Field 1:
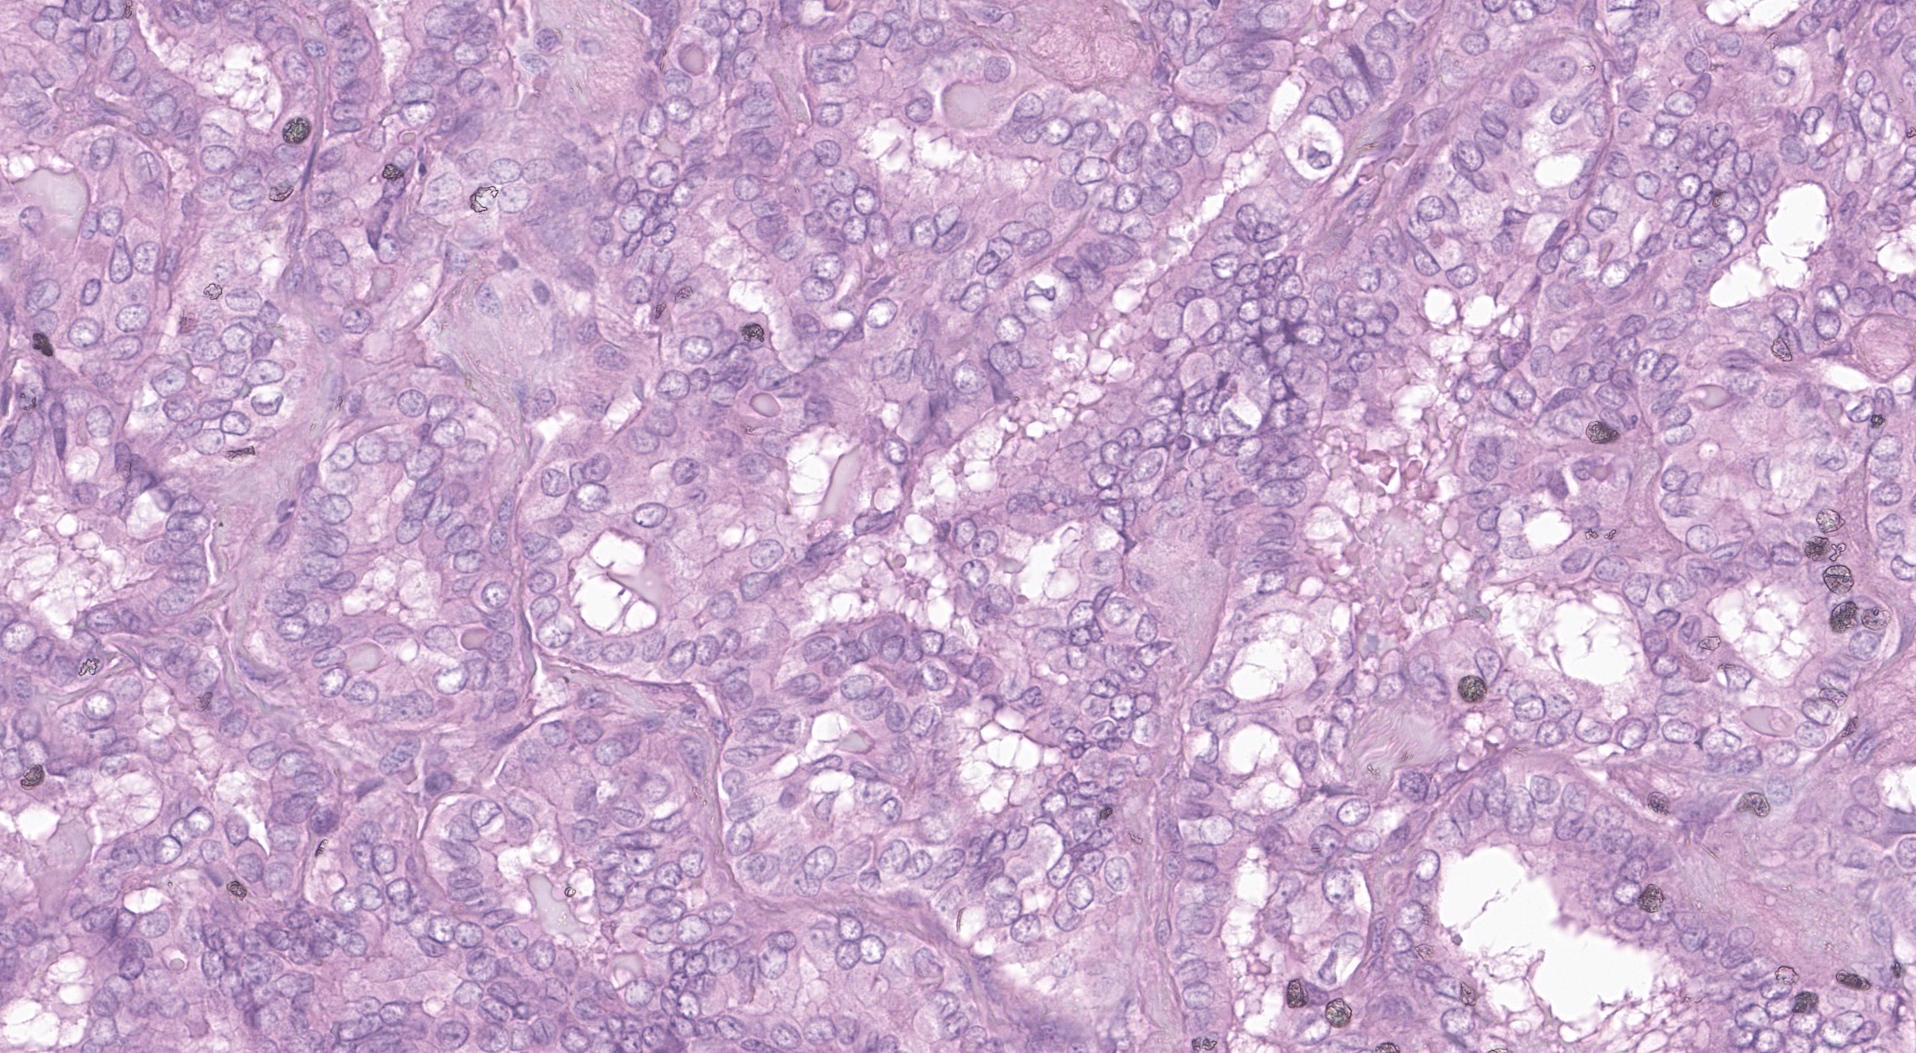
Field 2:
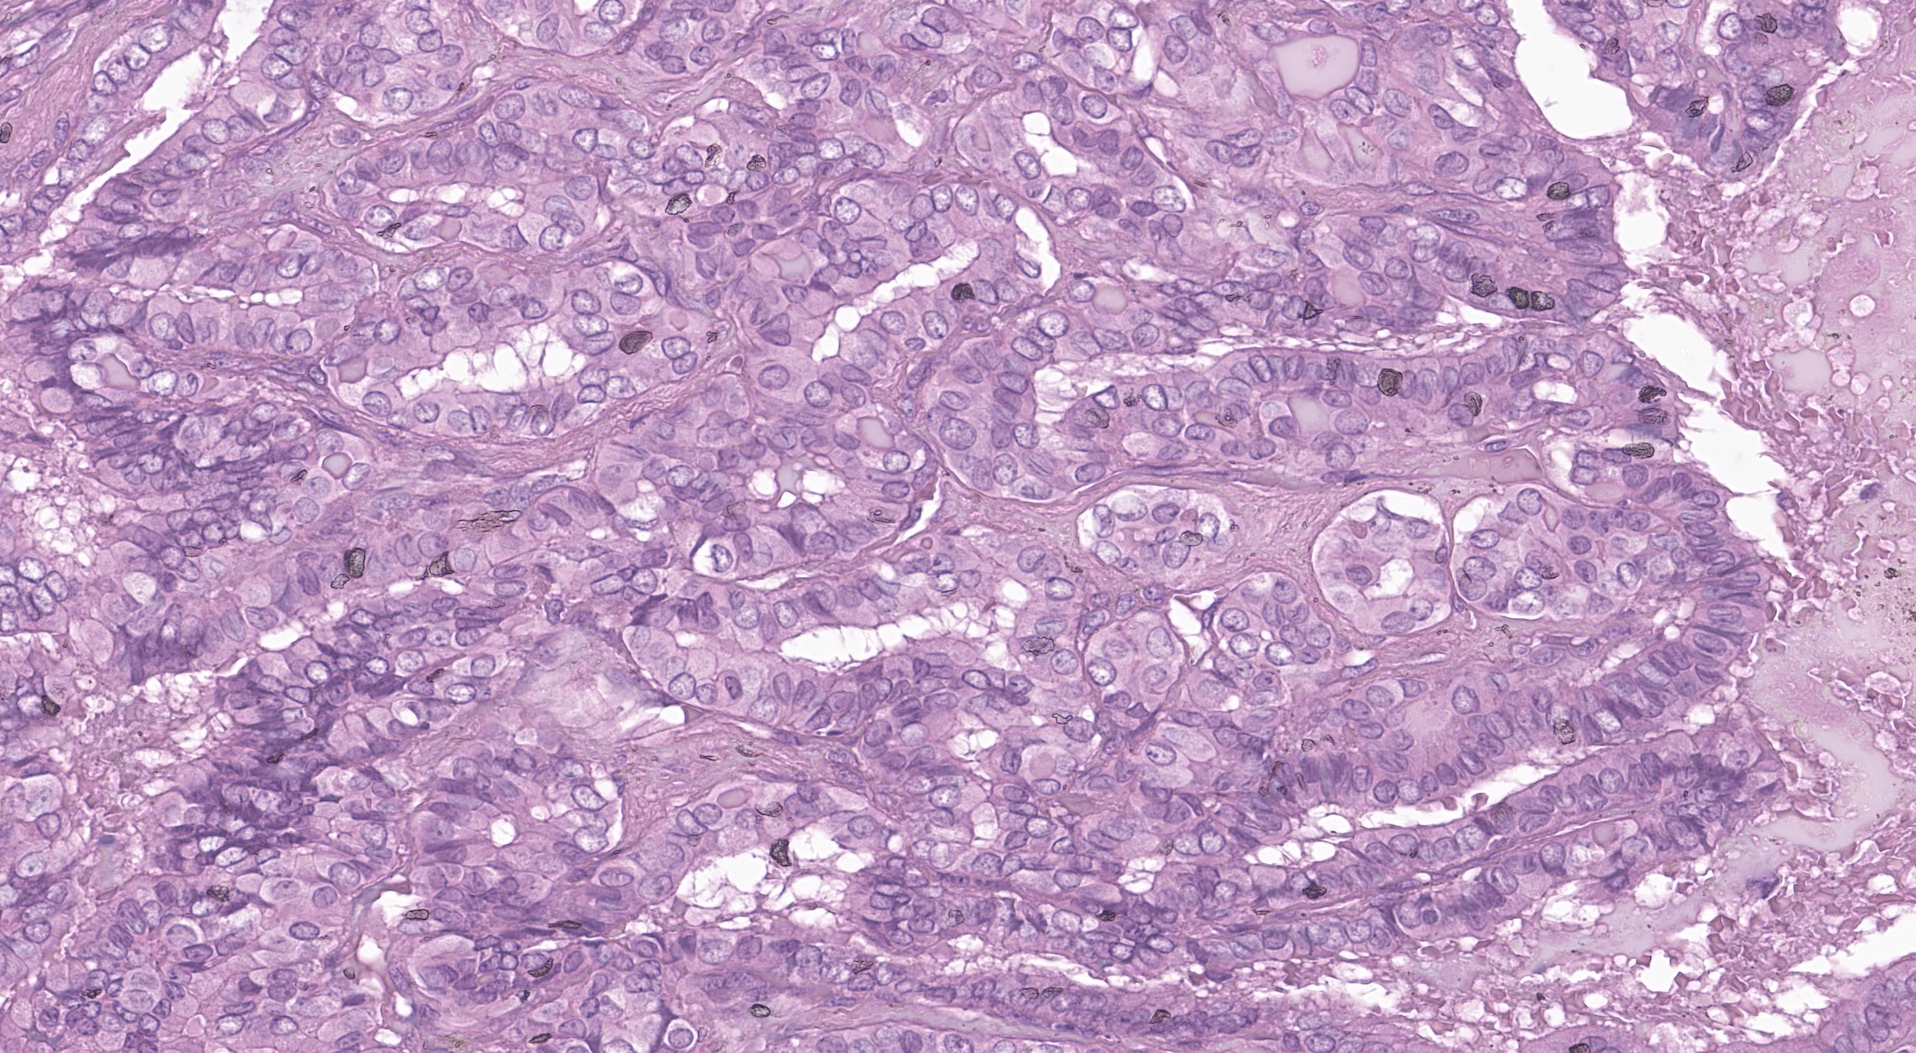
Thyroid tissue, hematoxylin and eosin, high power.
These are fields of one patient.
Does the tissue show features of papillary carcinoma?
Yes. The tissue shows features of papillary thyroid carcinoma.